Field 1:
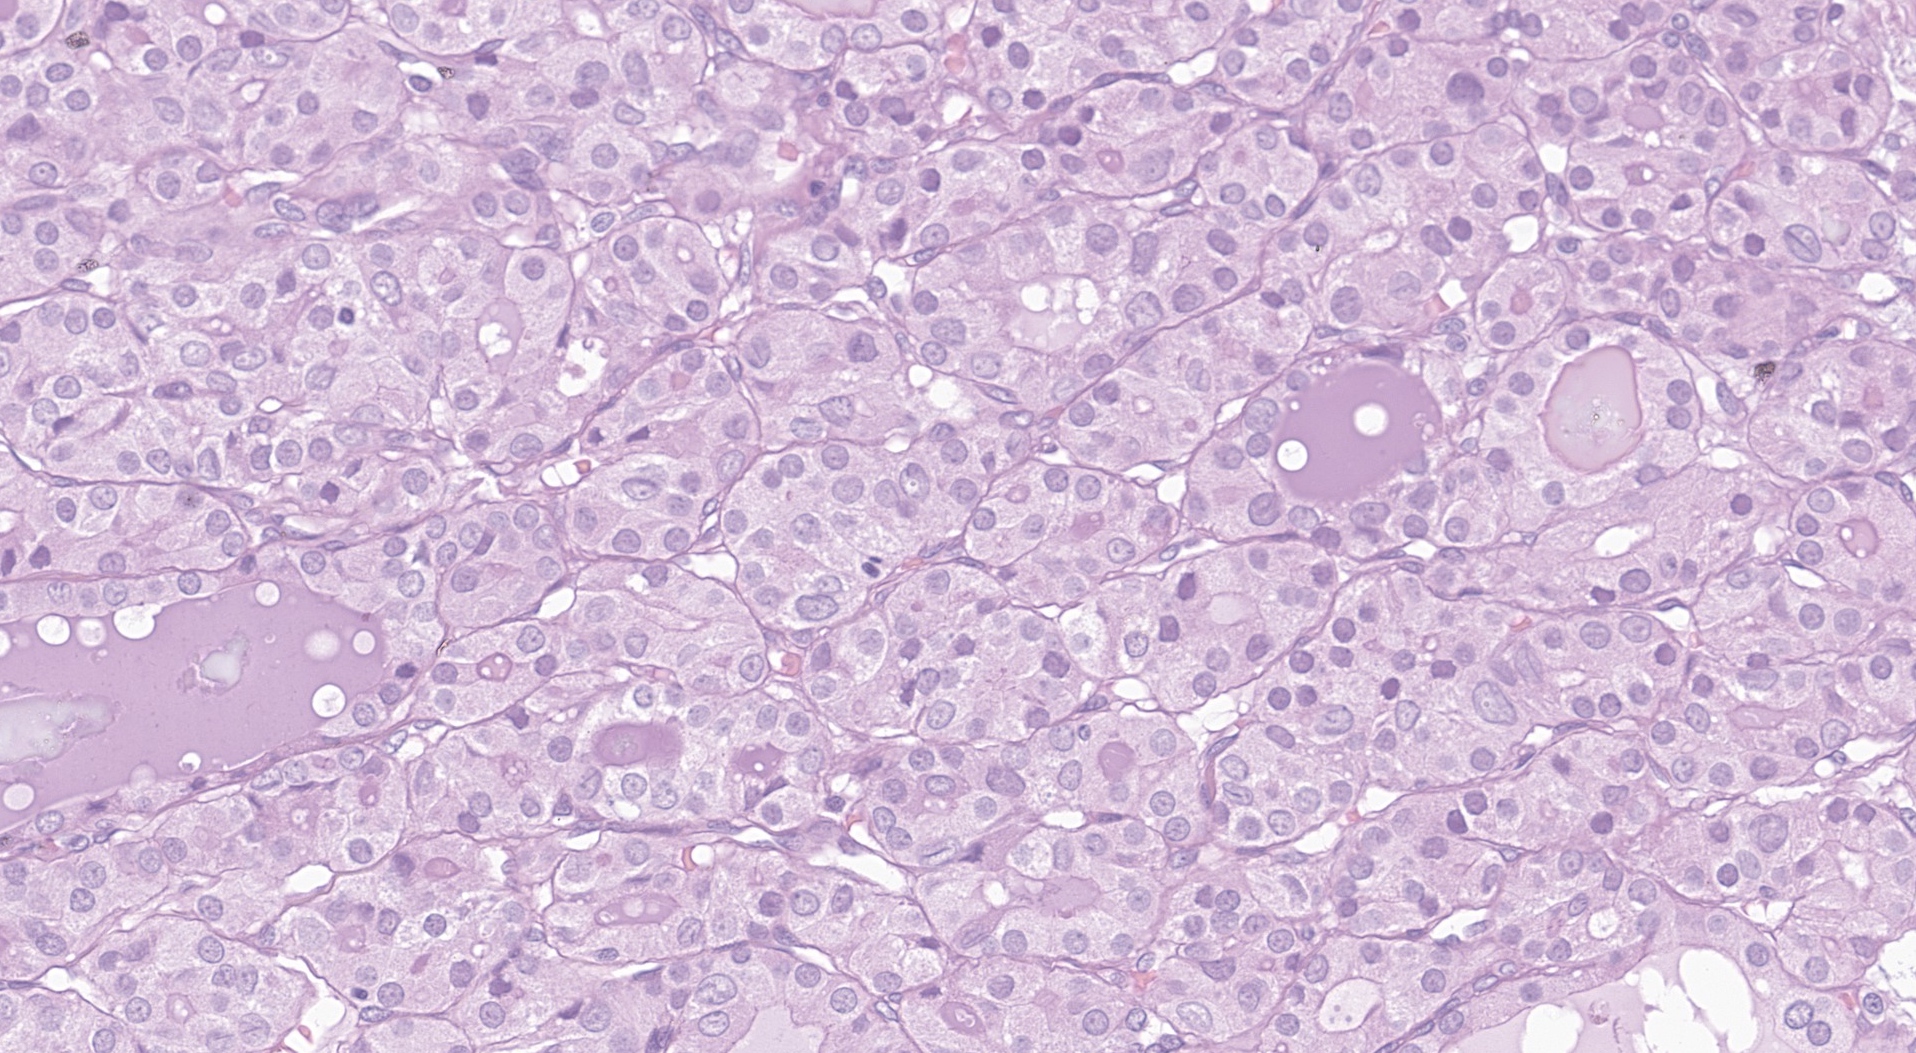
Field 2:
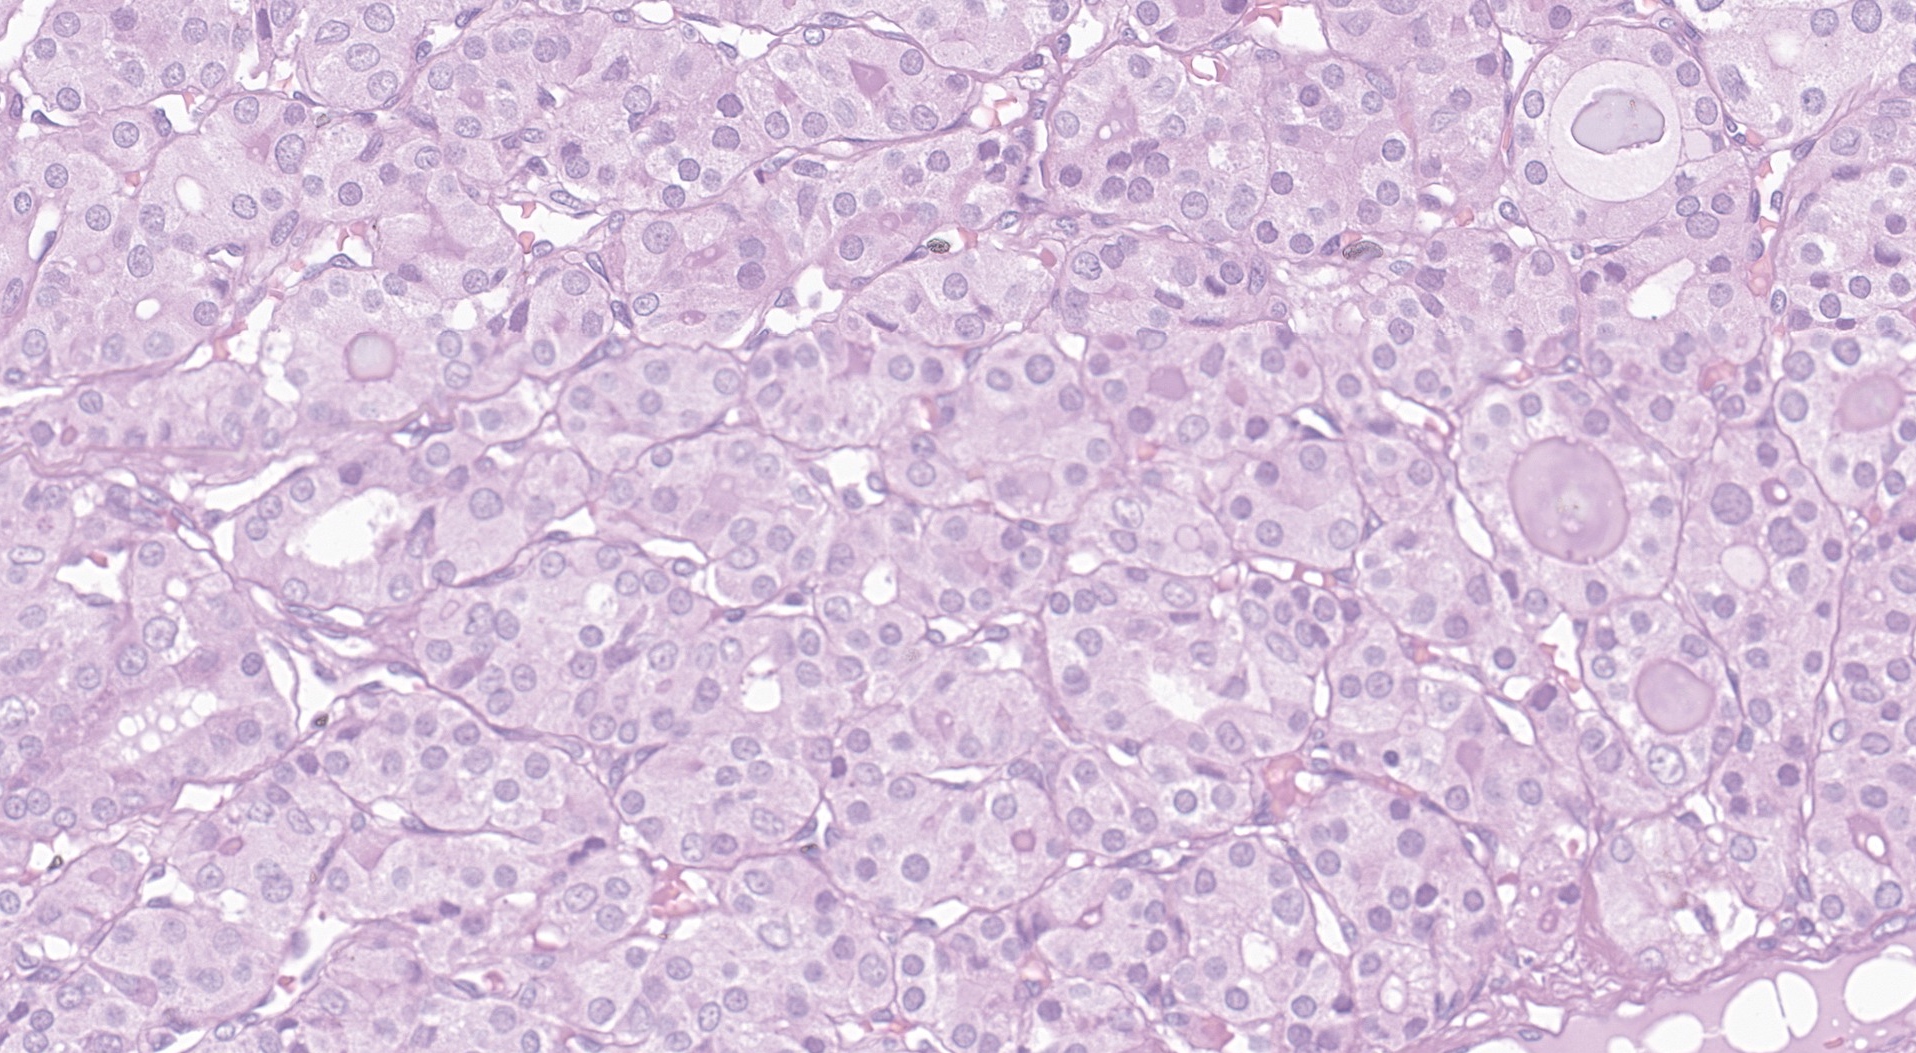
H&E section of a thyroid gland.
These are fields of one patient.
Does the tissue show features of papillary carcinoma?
Yes. The tissue shows features of papillary thyroid carcinoma.